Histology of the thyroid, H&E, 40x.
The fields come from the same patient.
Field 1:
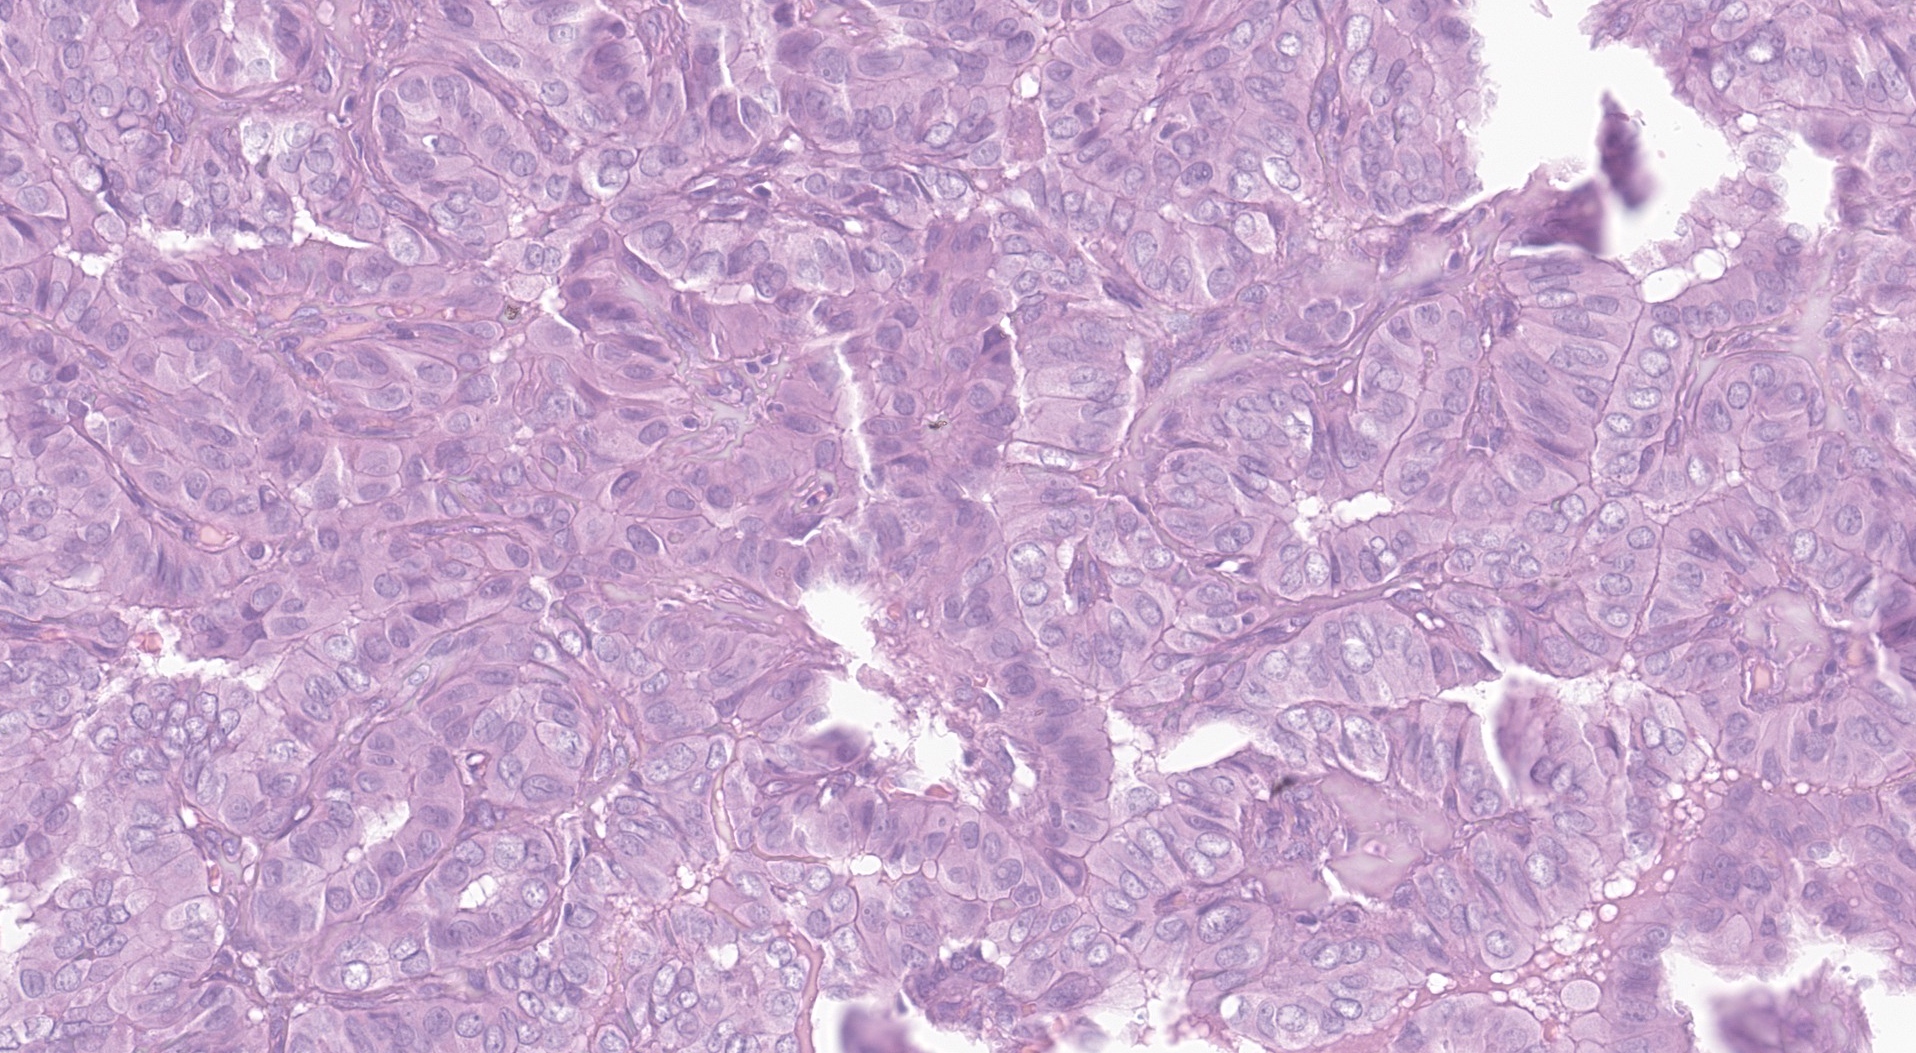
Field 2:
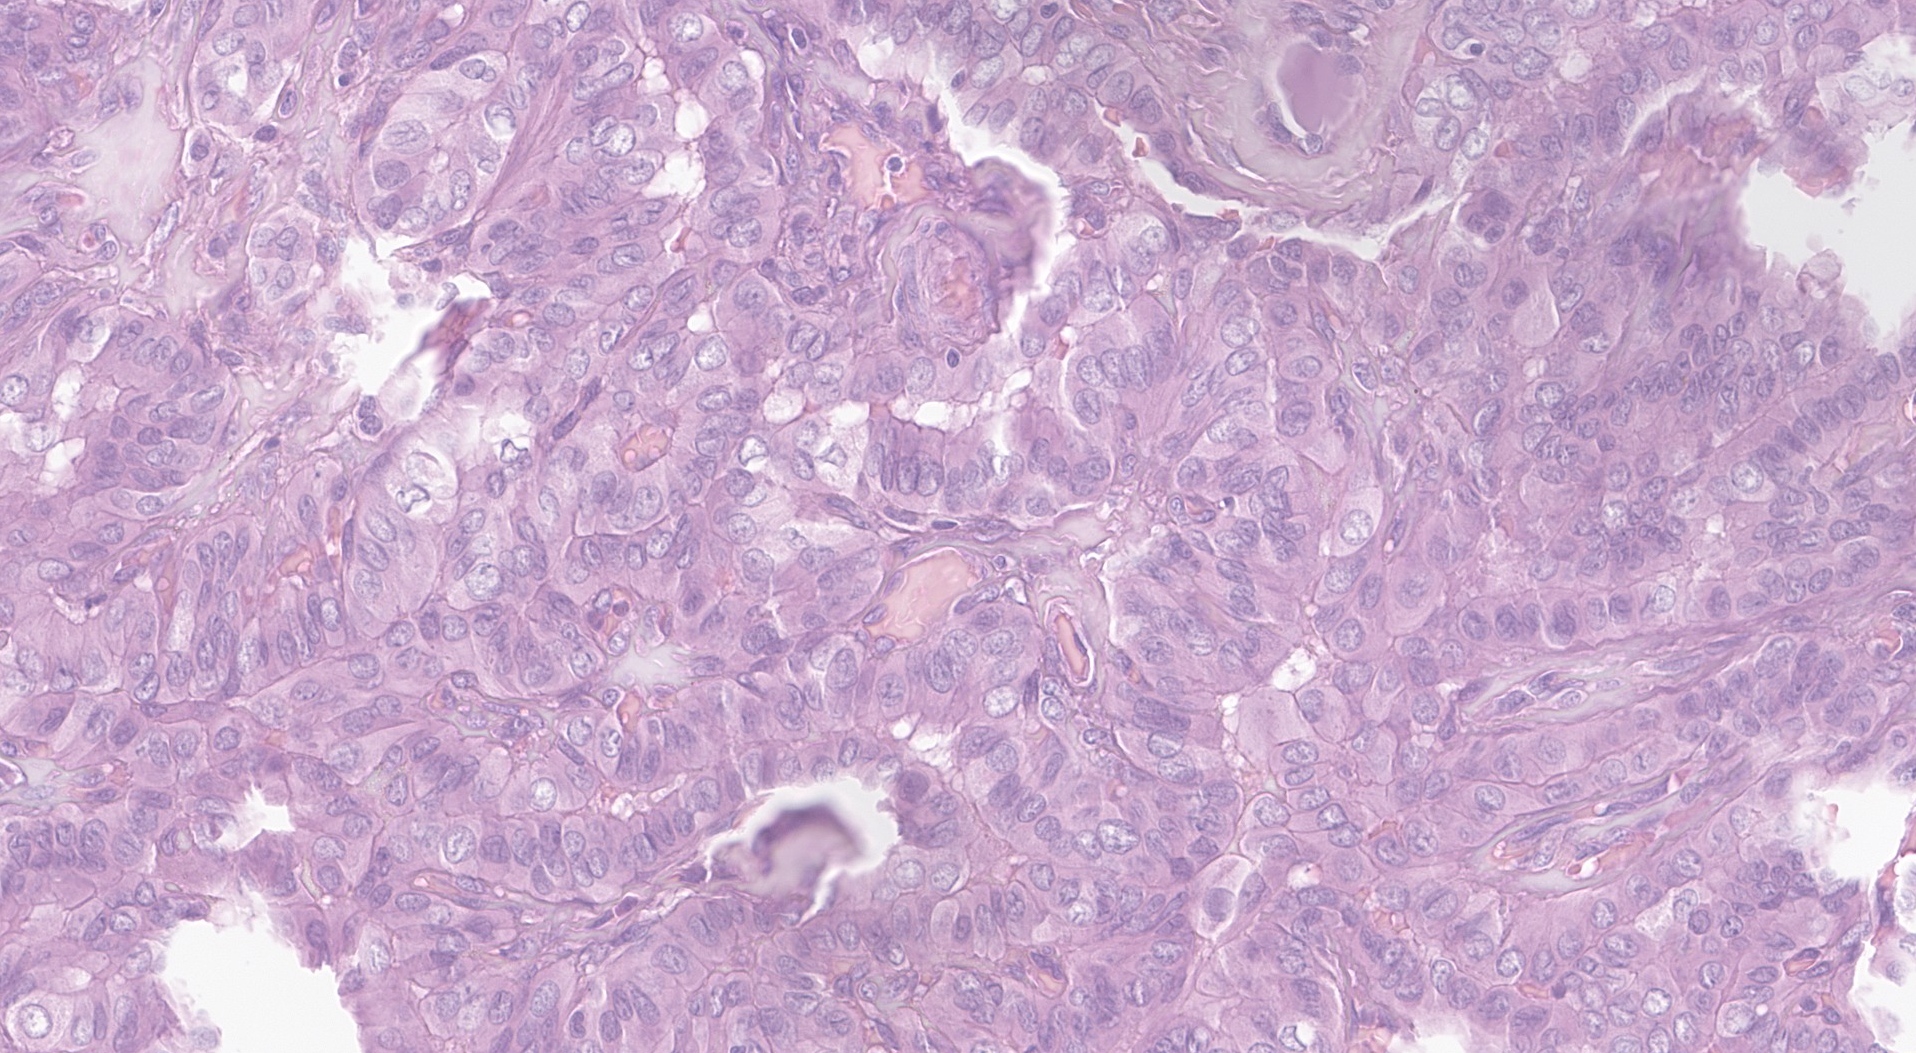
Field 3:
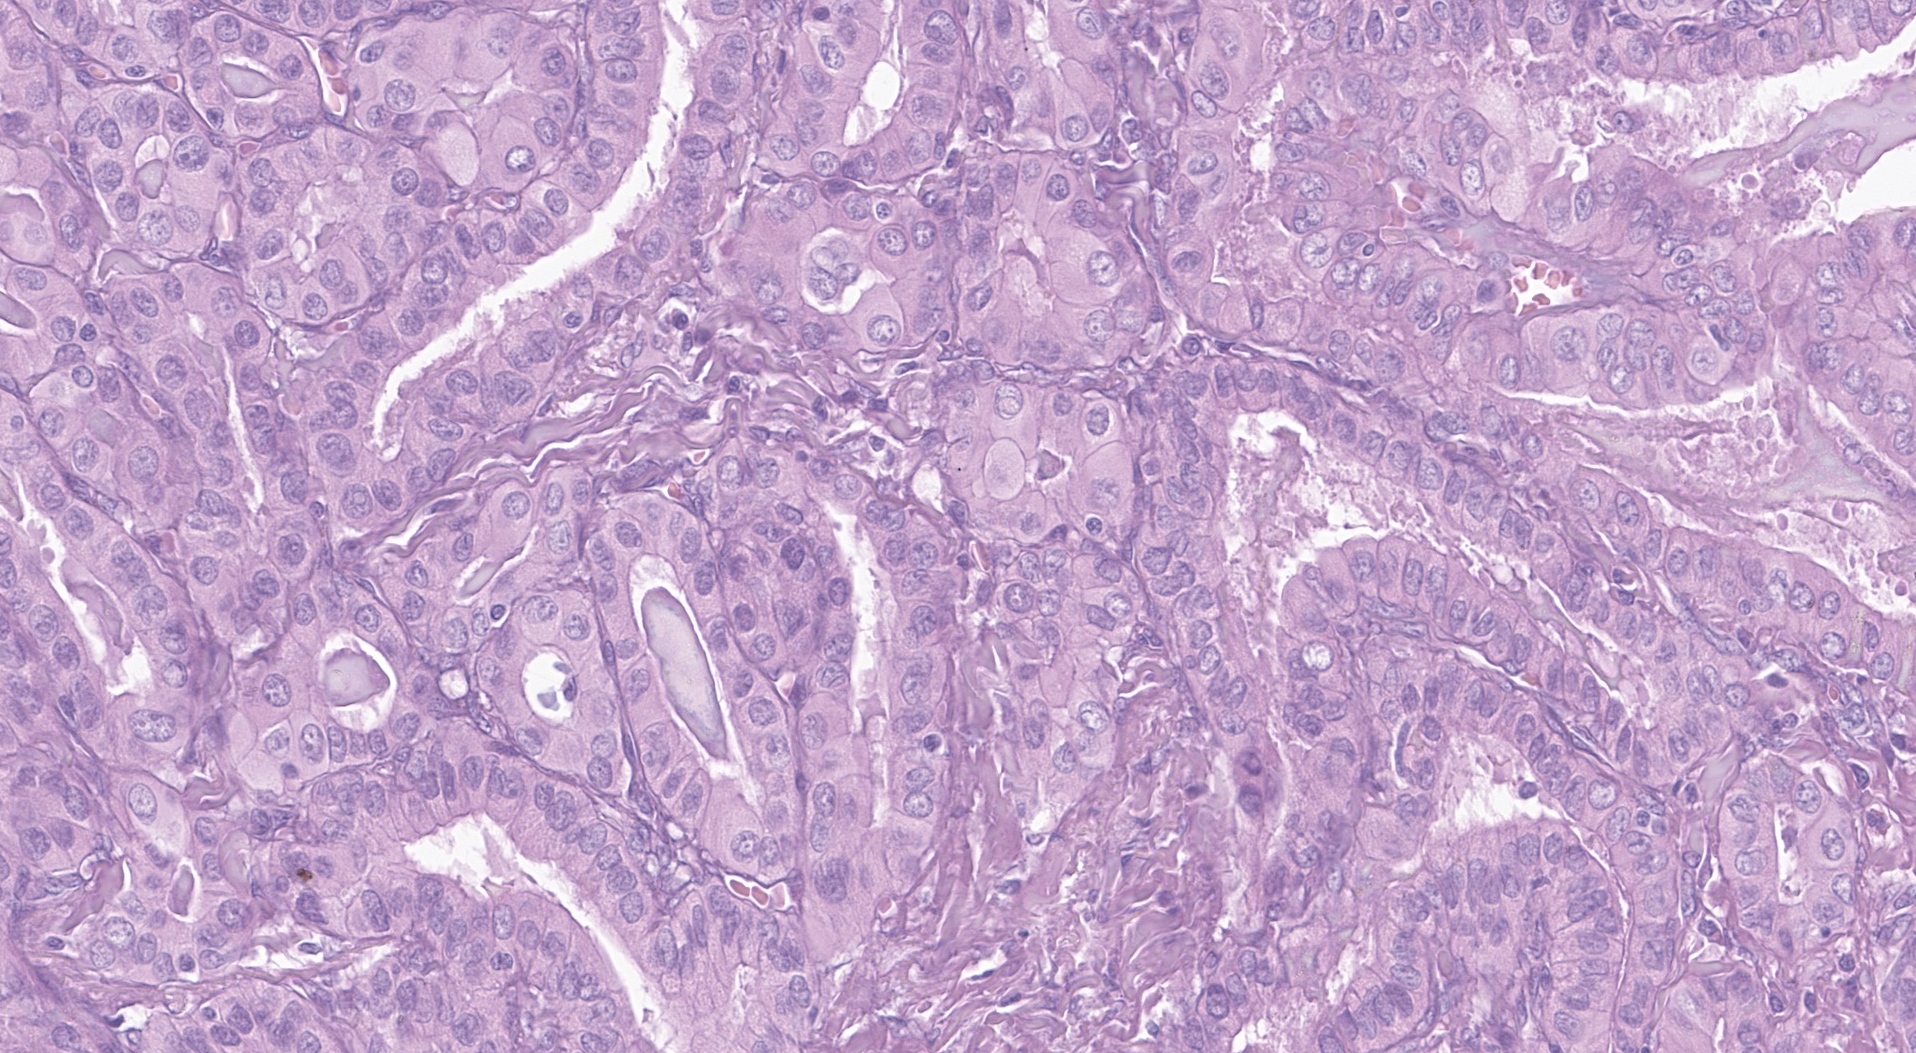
Field 1: consistent with papillary carcinoma.
Field 2: consistent with papillary carcinoma.
Field 3: consistent with papillary carcinoma.